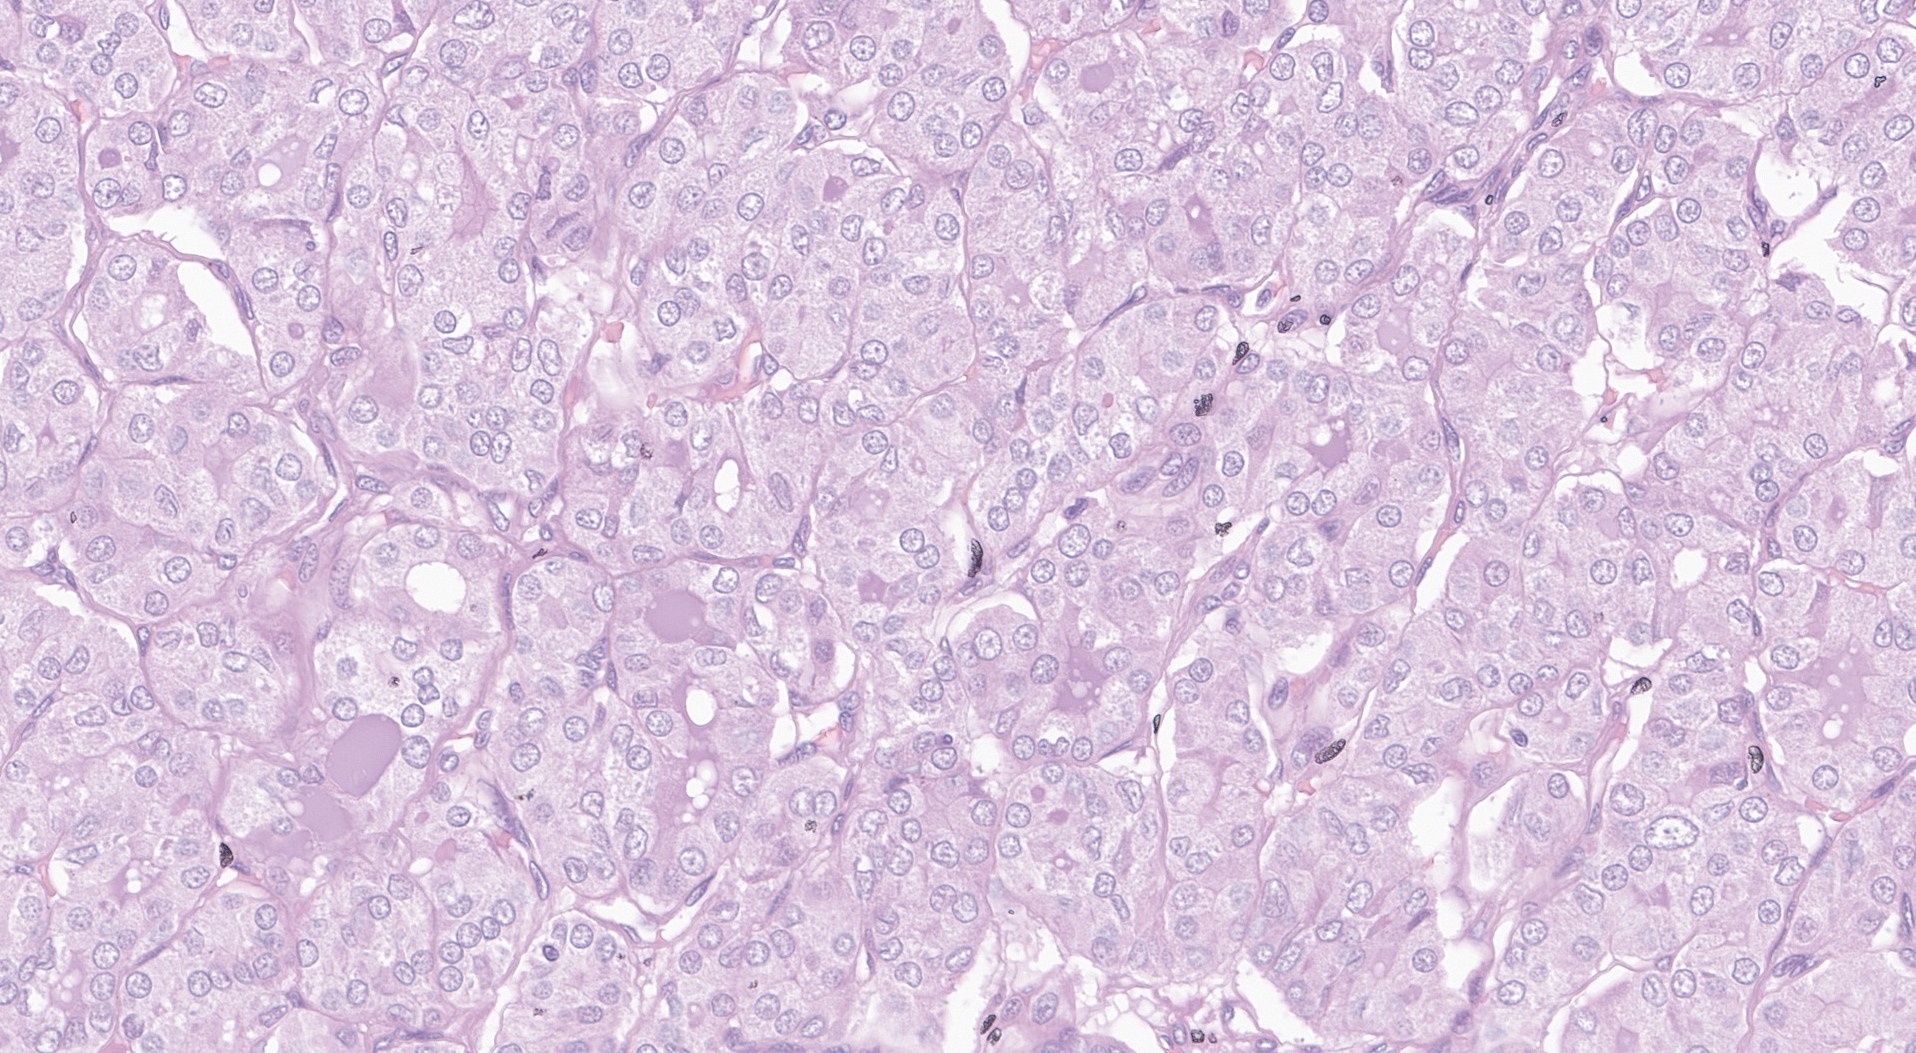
Histology of the thyroid, H&E, 40x.
Findings: features of papillary thyroid carcinoma.